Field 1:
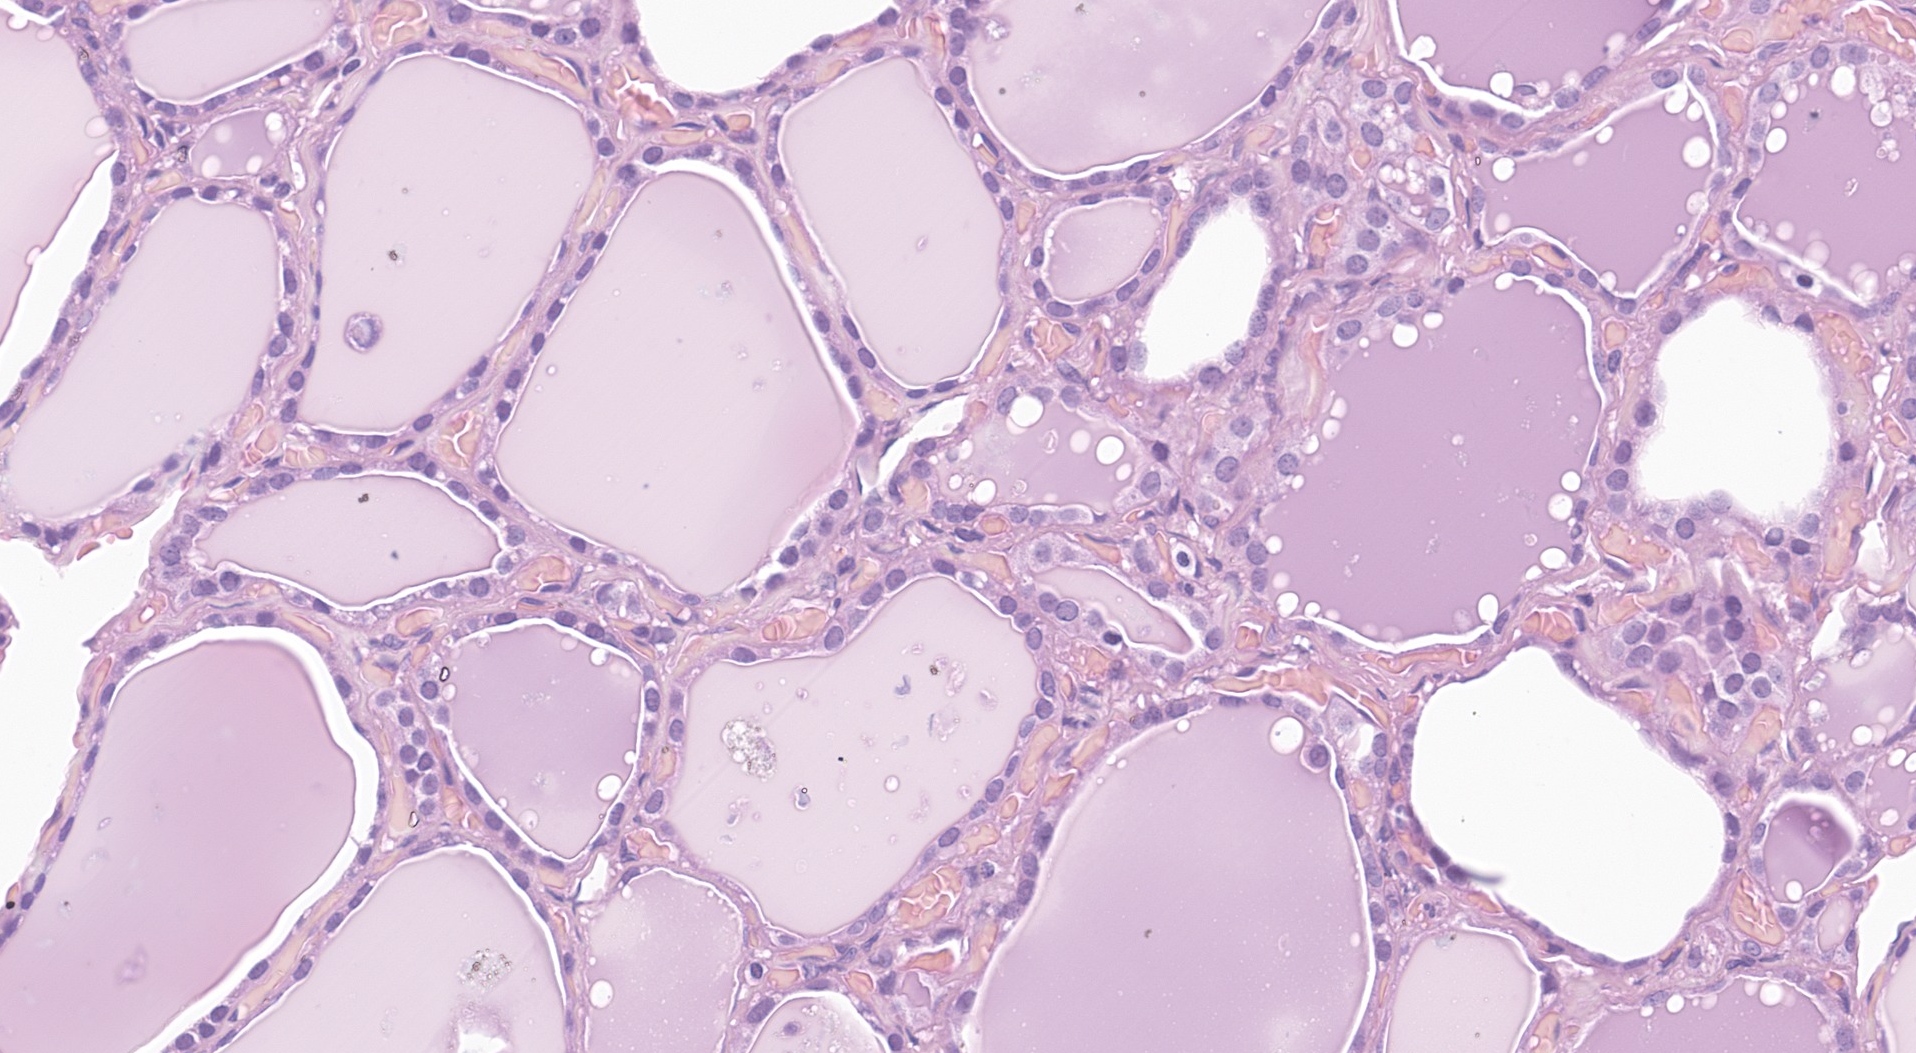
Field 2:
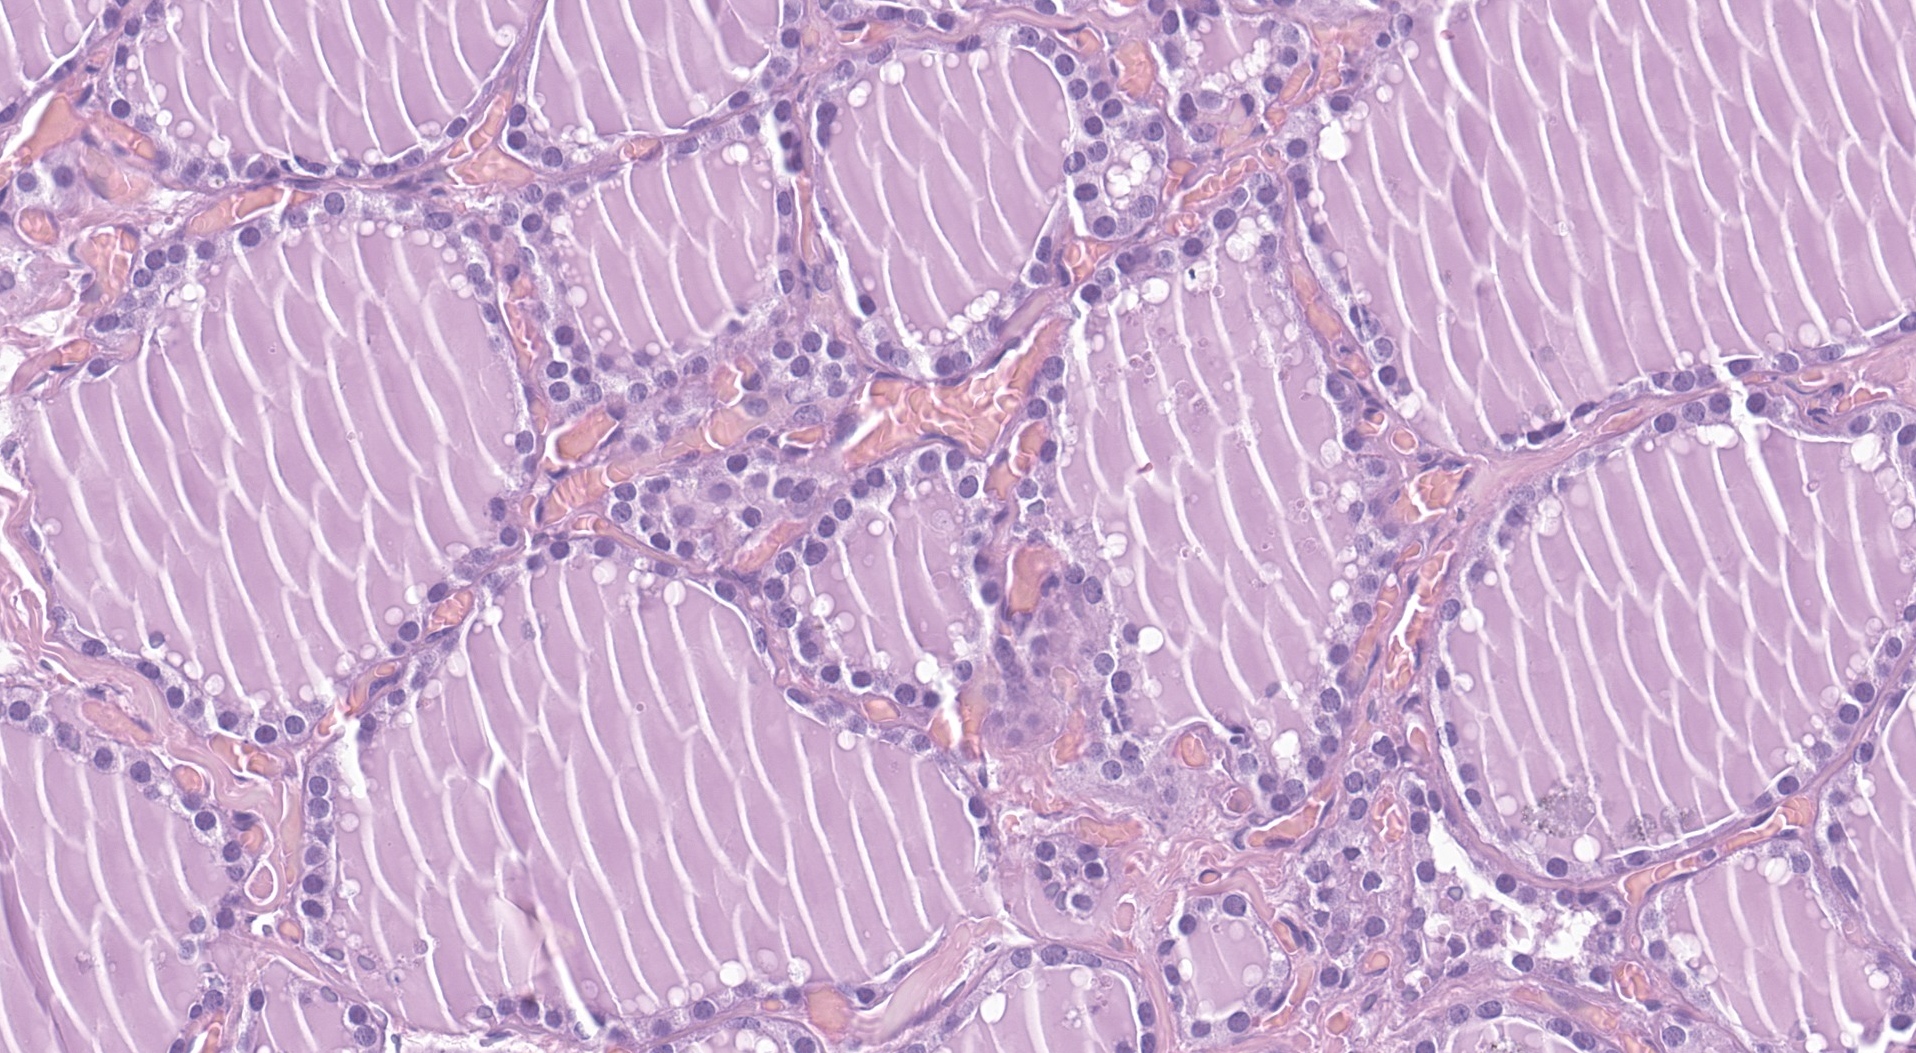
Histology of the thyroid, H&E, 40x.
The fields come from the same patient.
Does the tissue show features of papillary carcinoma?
No. There are no features of papillary thyroid carcinoma.